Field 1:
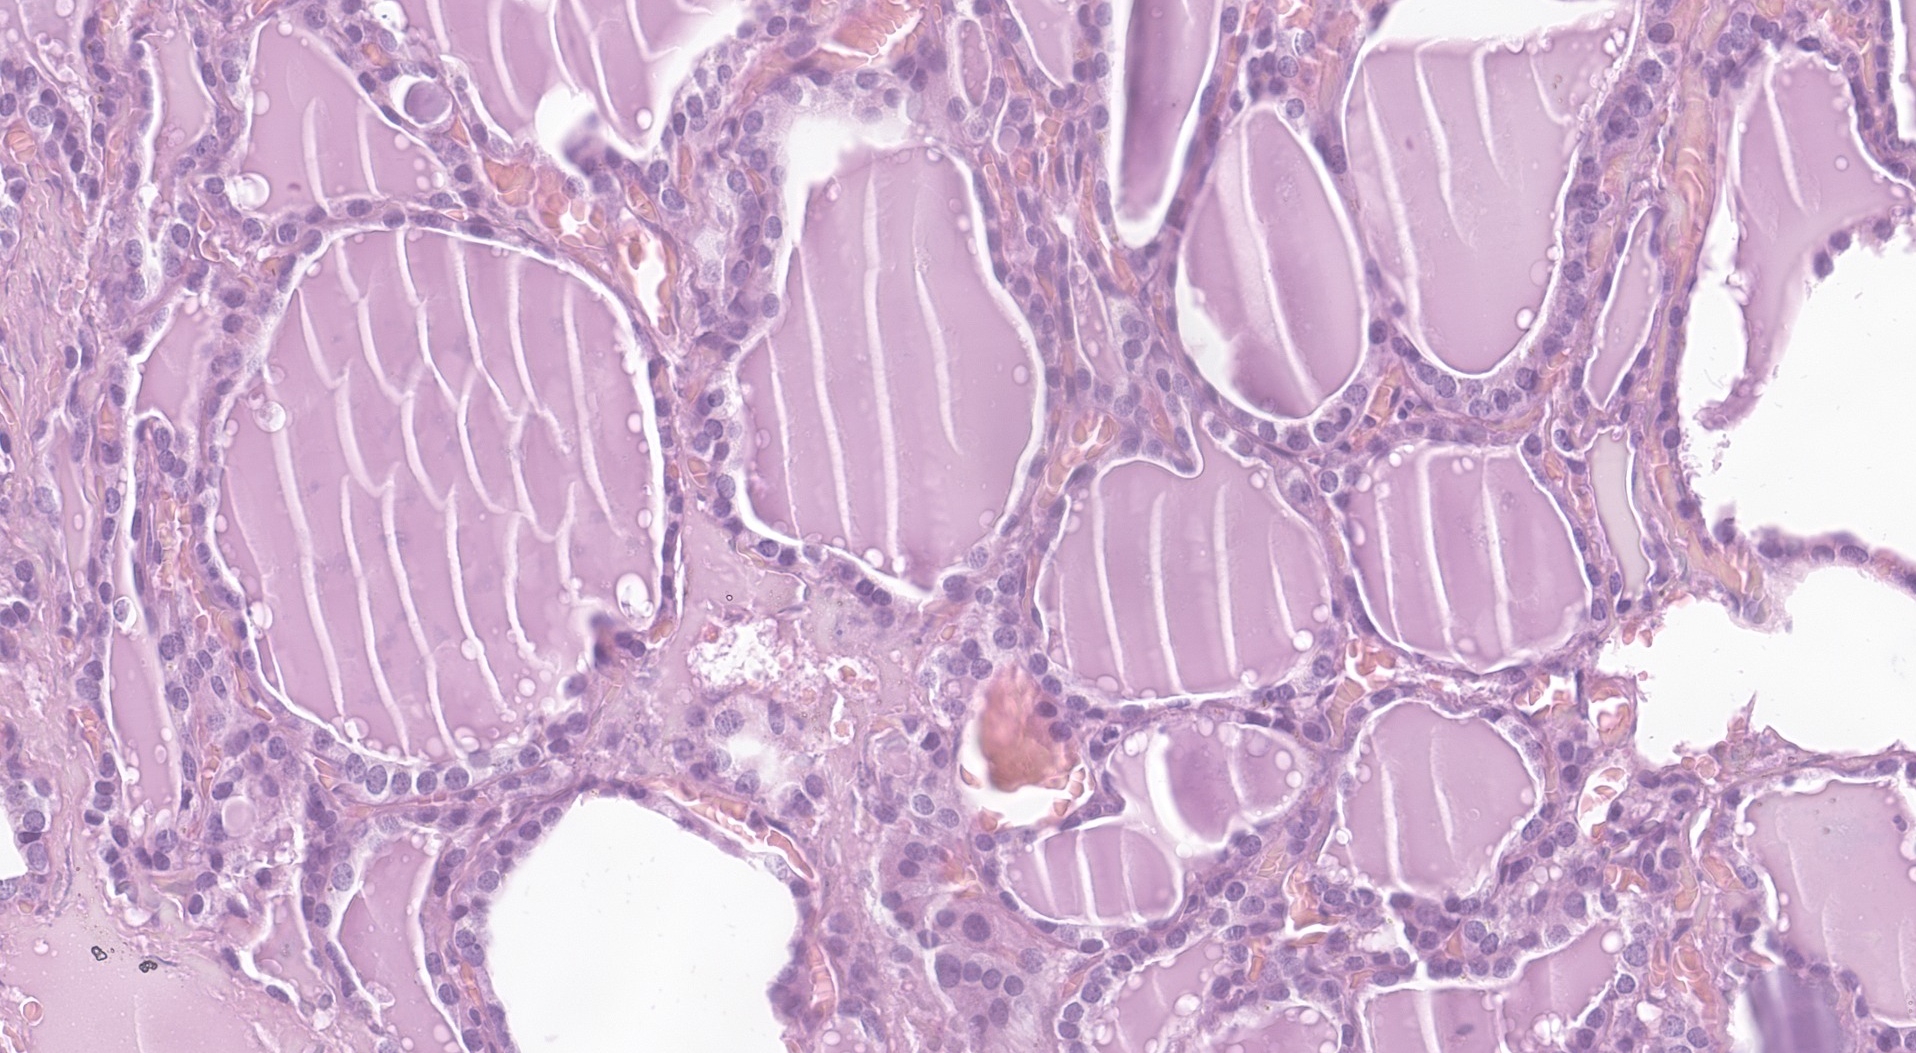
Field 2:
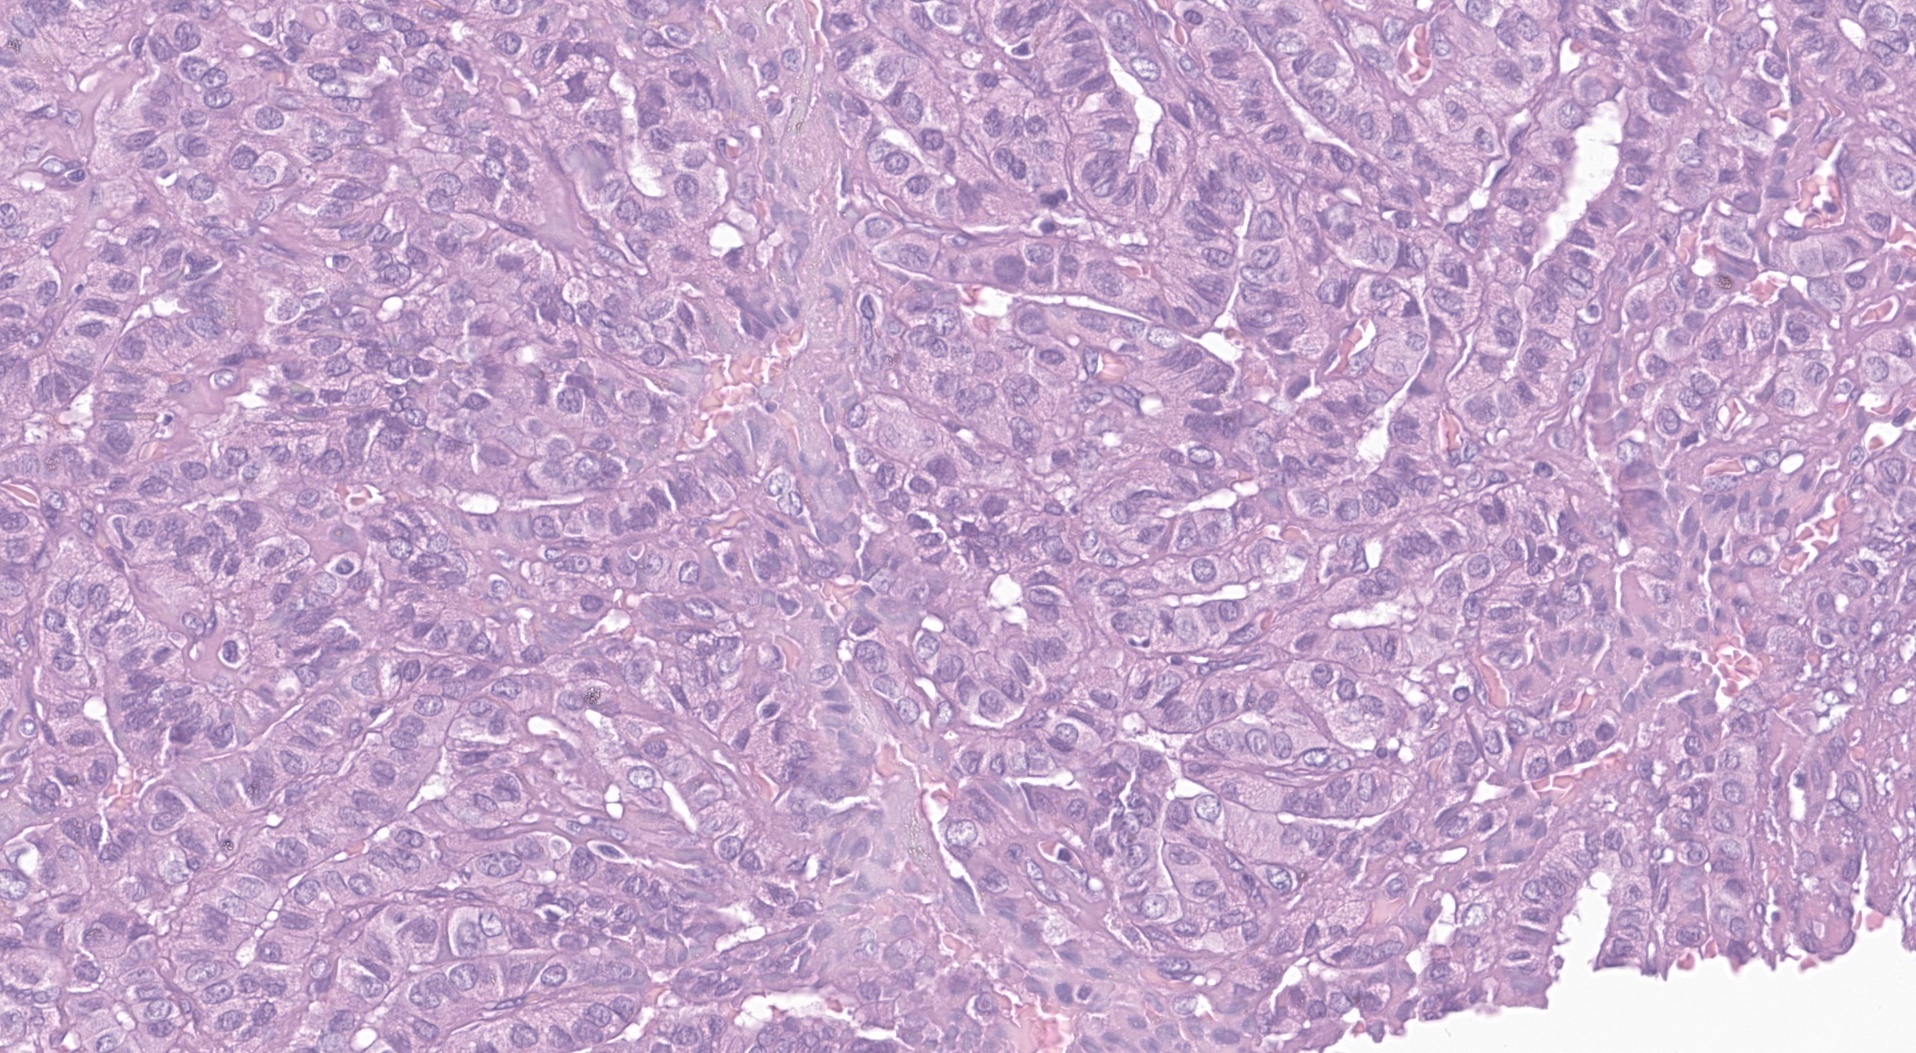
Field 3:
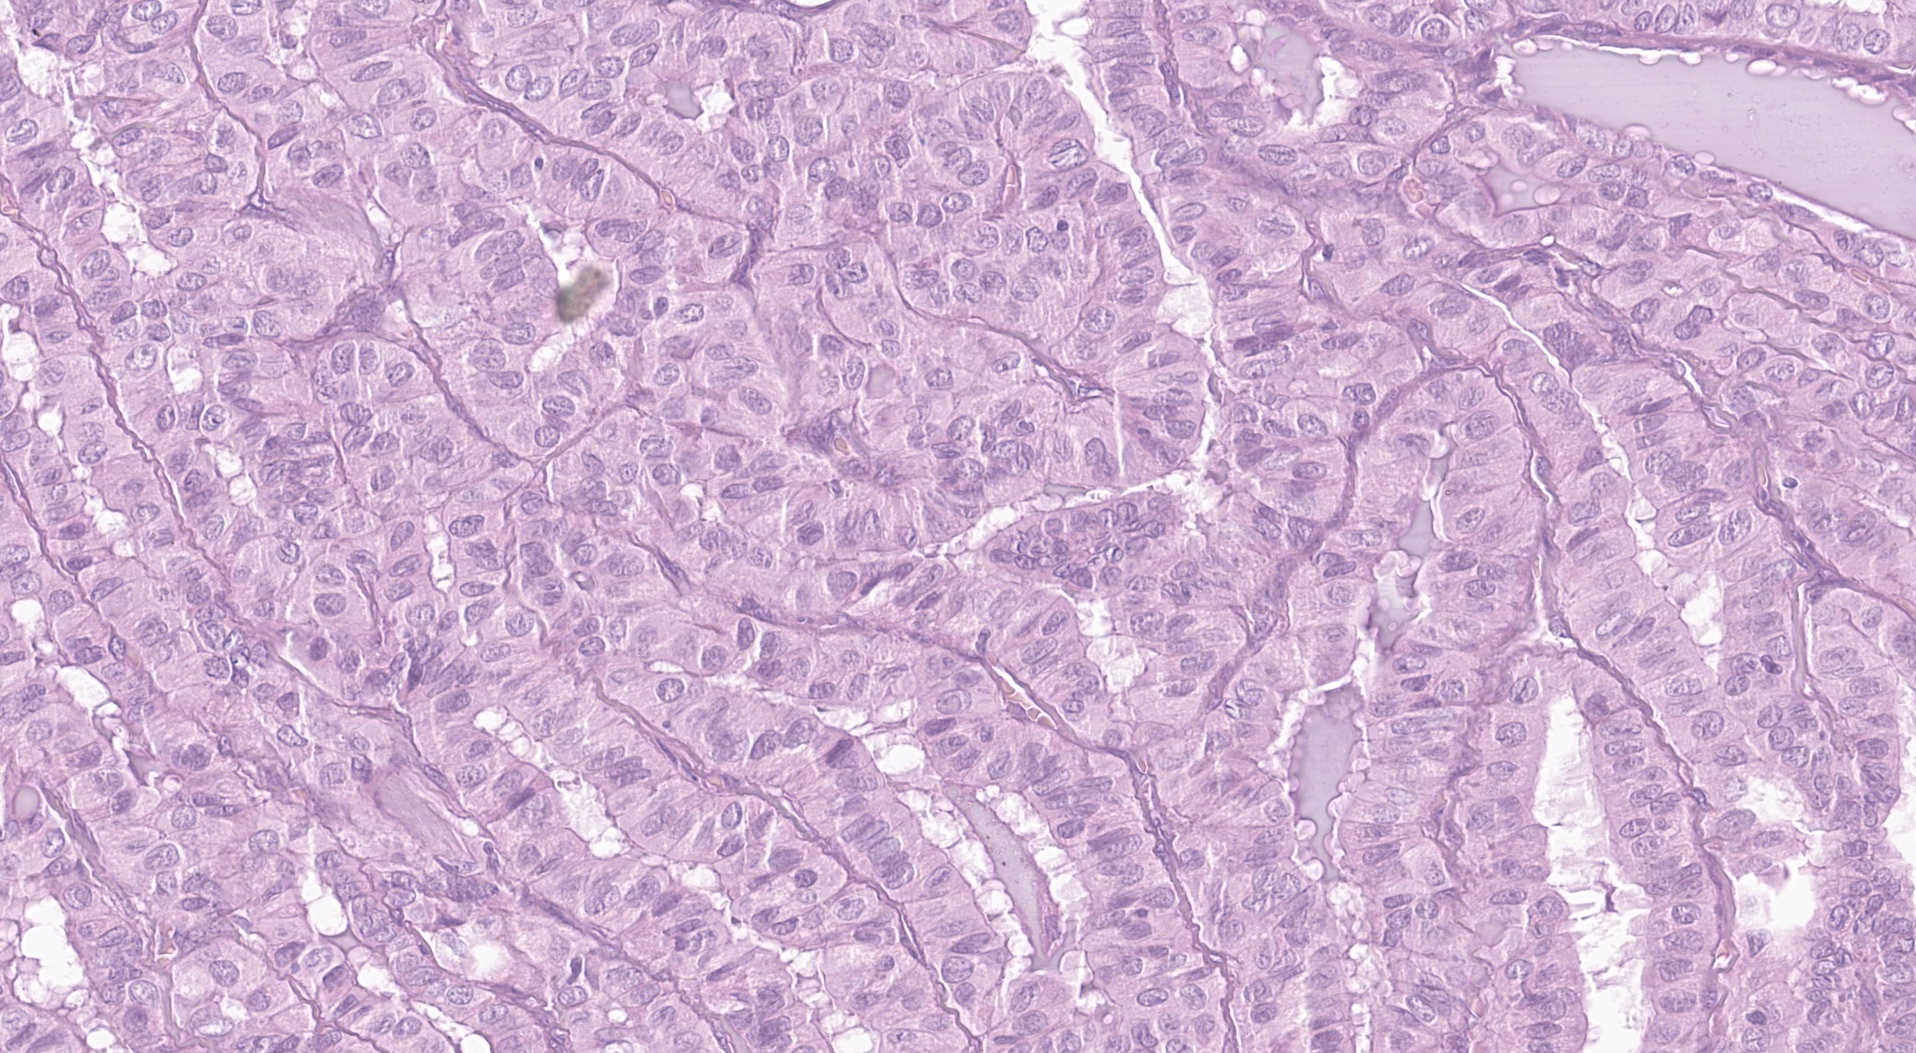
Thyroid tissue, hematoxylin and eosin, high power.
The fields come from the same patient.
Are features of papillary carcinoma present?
Field 1: no sign of papillary carcinoma.
Field 2: consistent with papillary carcinoma.
Field 3: consistent with papillary carcinoma.